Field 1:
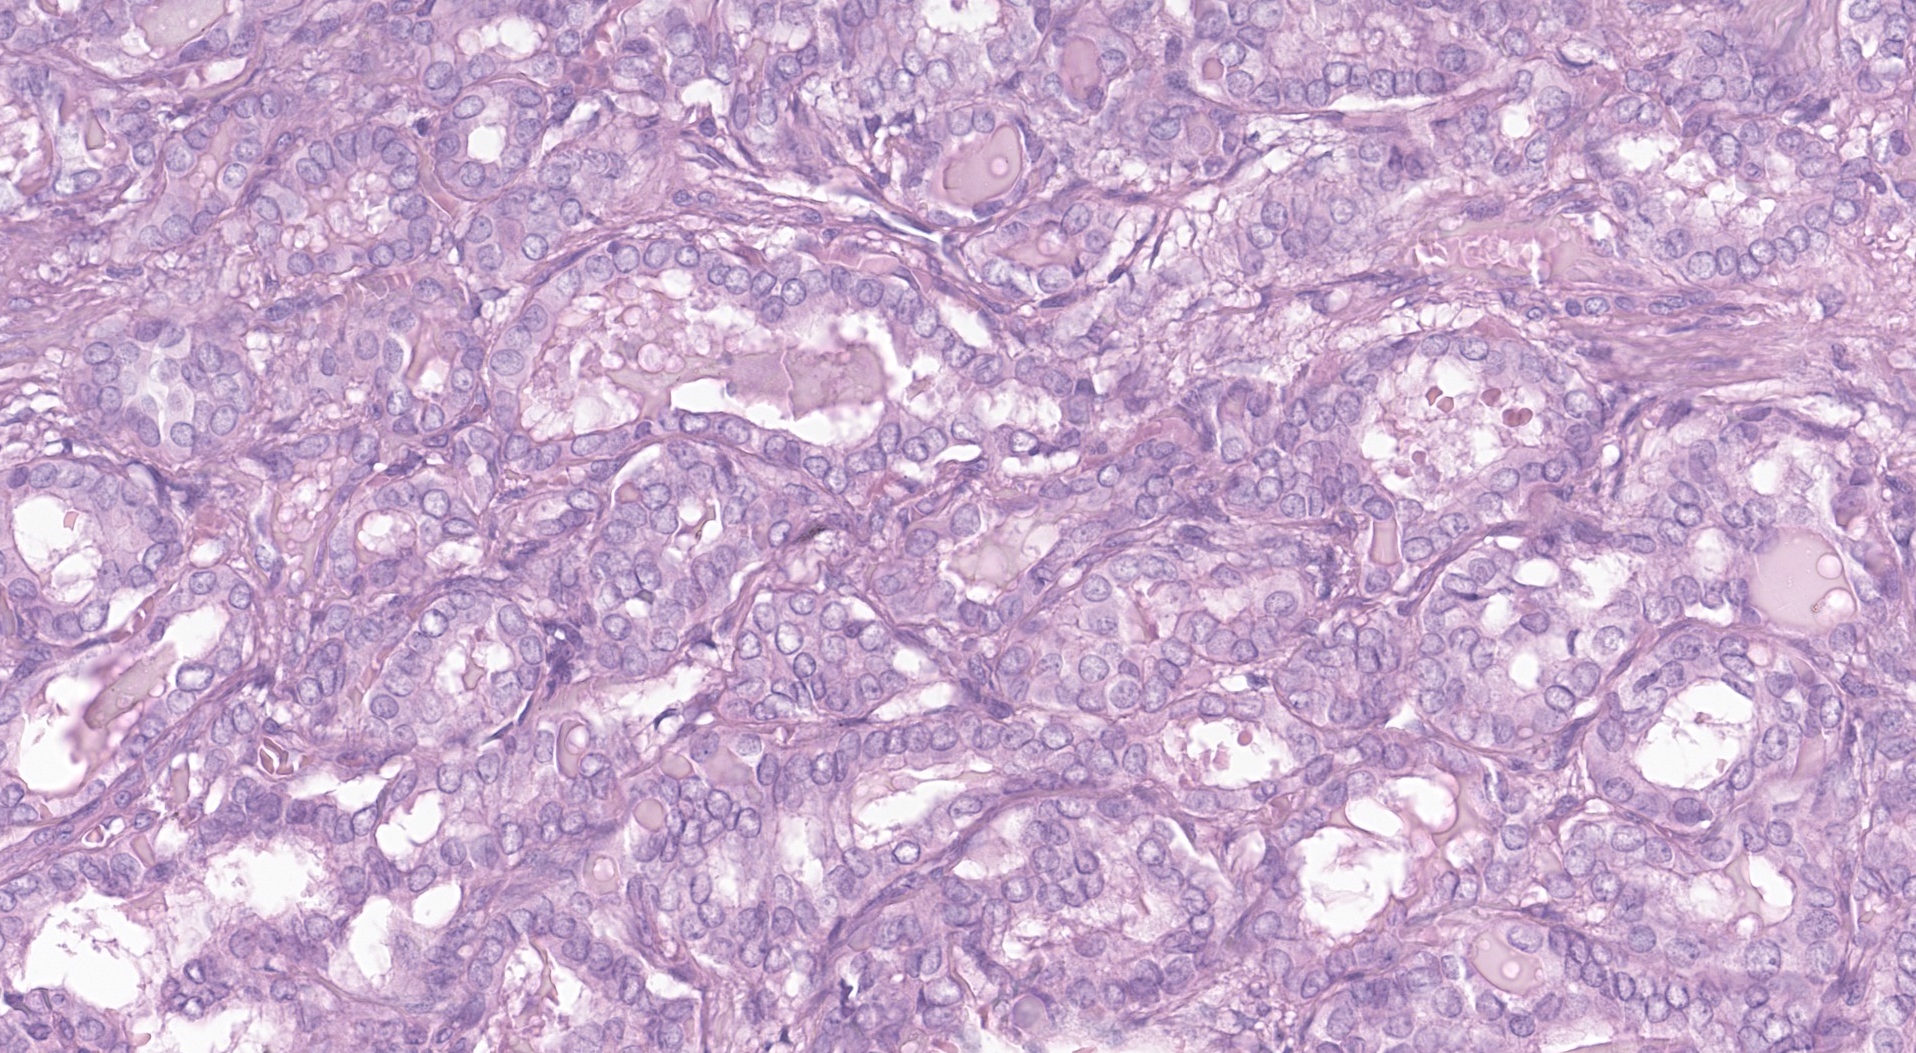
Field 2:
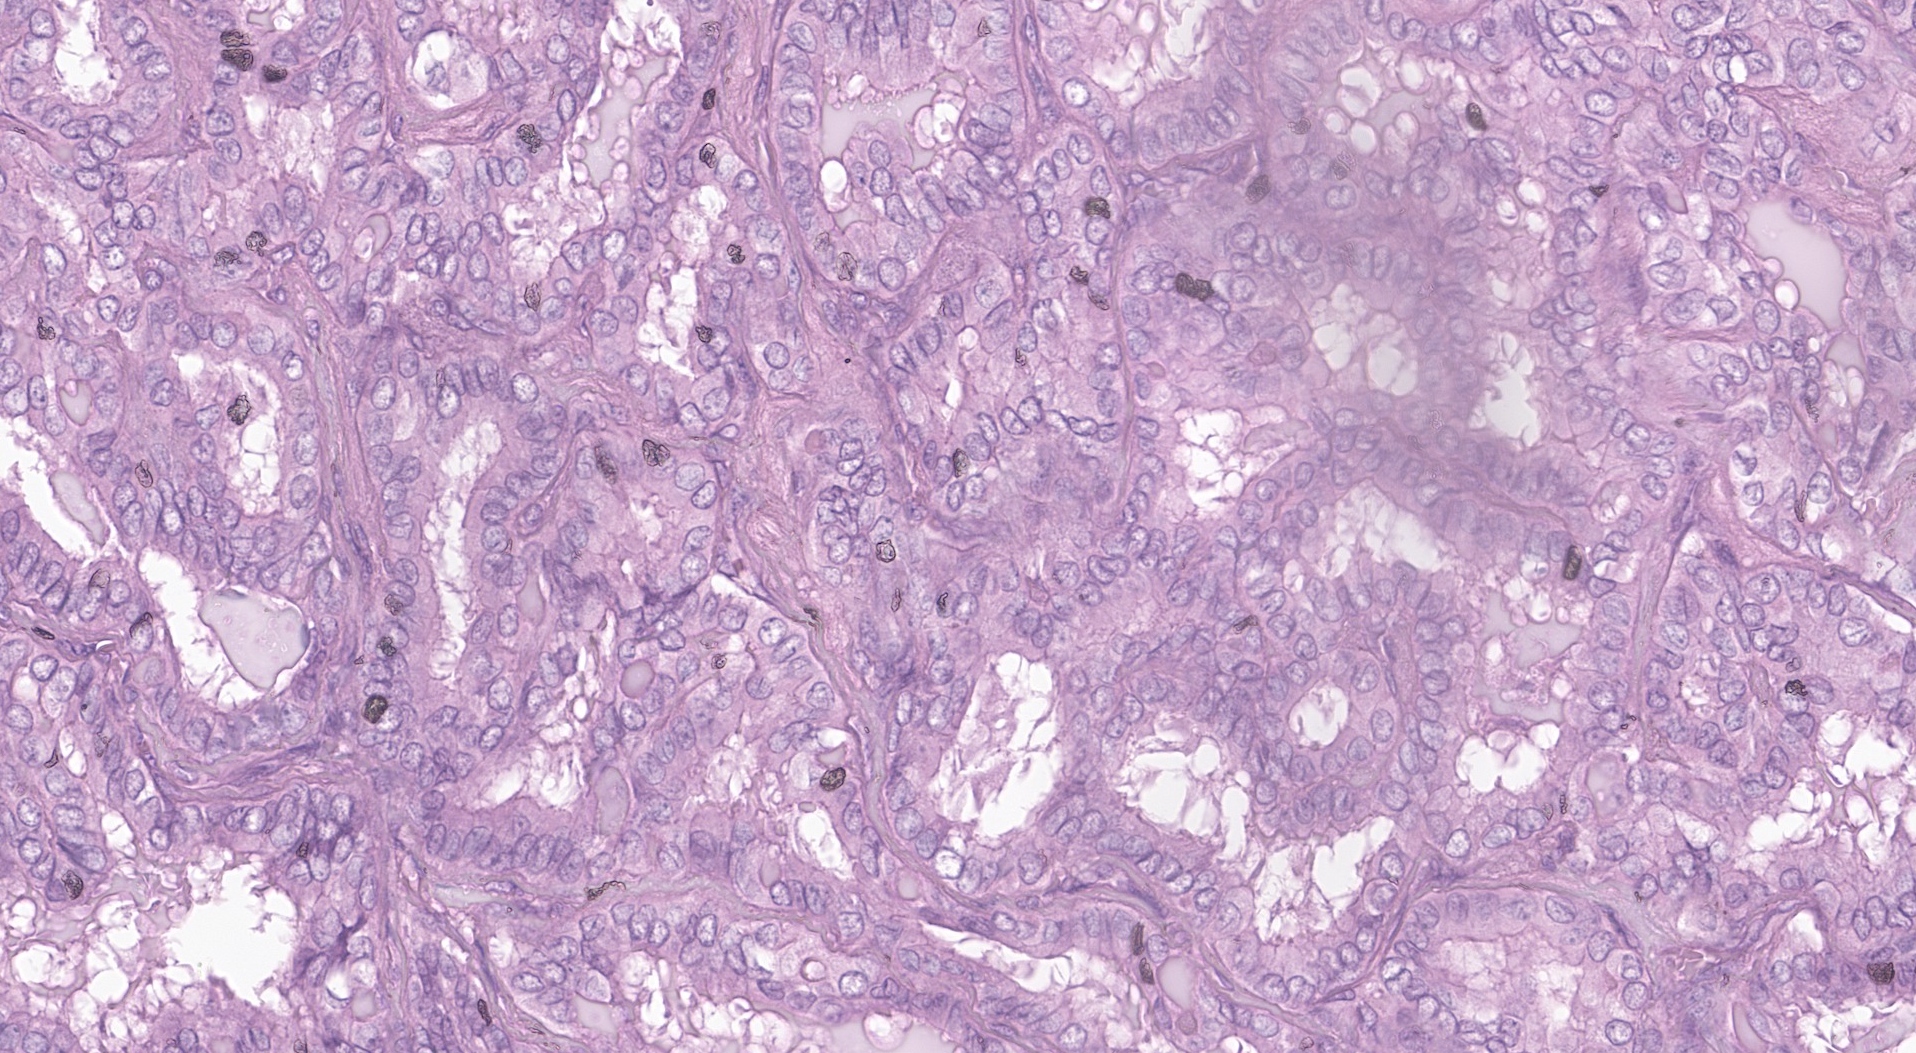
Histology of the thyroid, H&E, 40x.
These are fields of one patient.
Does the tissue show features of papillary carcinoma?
Yes. The tissue shows features of papillary thyroid carcinoma.